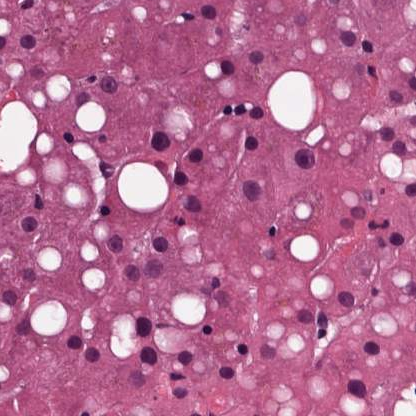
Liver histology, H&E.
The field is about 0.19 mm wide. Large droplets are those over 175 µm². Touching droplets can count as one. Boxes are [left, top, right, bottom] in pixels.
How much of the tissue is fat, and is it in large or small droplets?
About 12%.
A mix of large and small droplets: 5 large fat droplets (about 5% of the tissue) and about 65 small fat droplets.